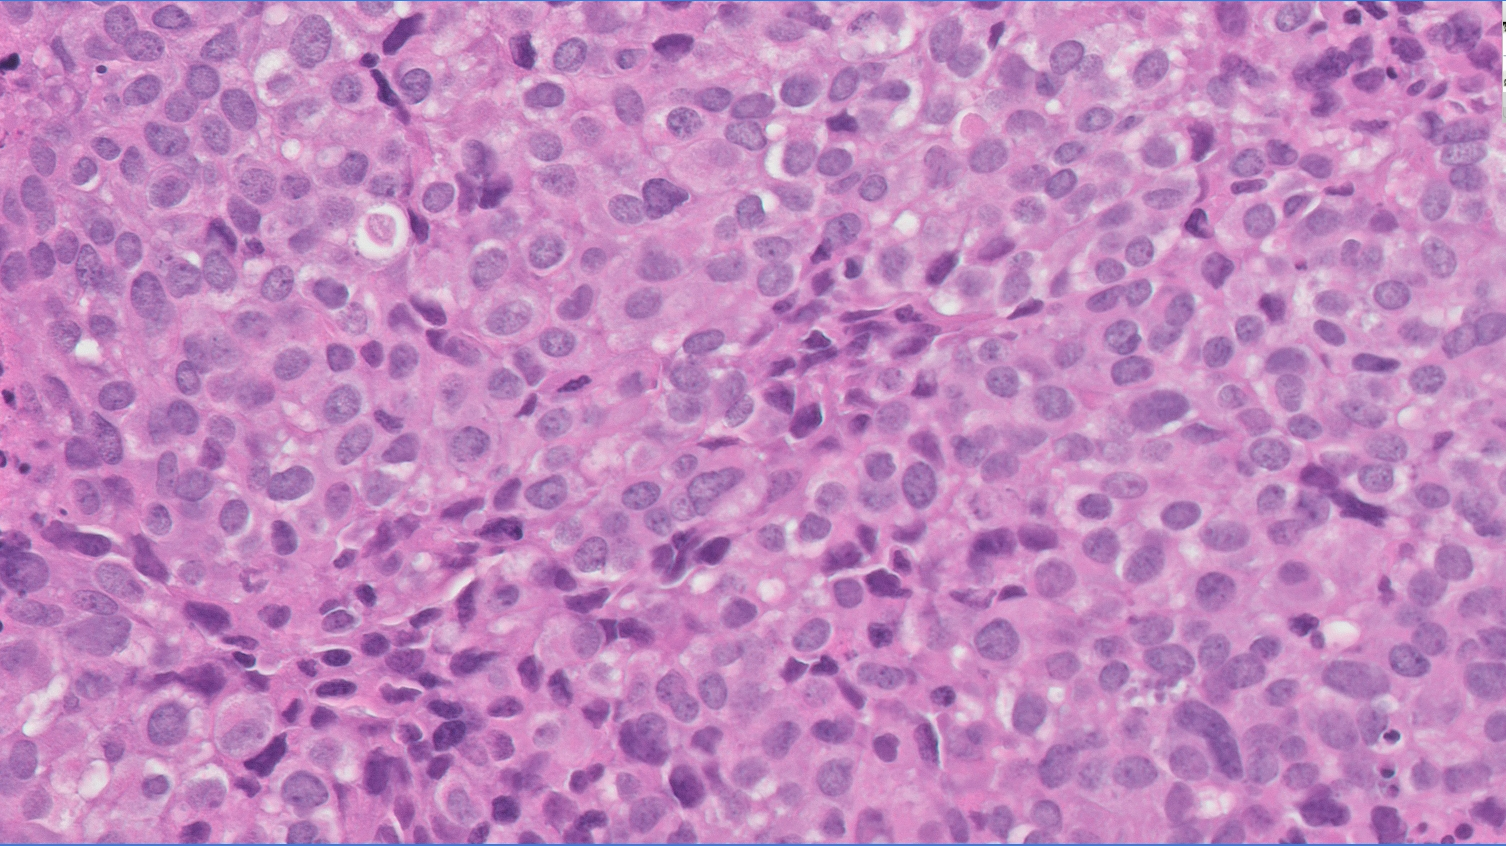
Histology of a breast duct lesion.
Ducts shown: ductal carcinoma in situ, high grade.